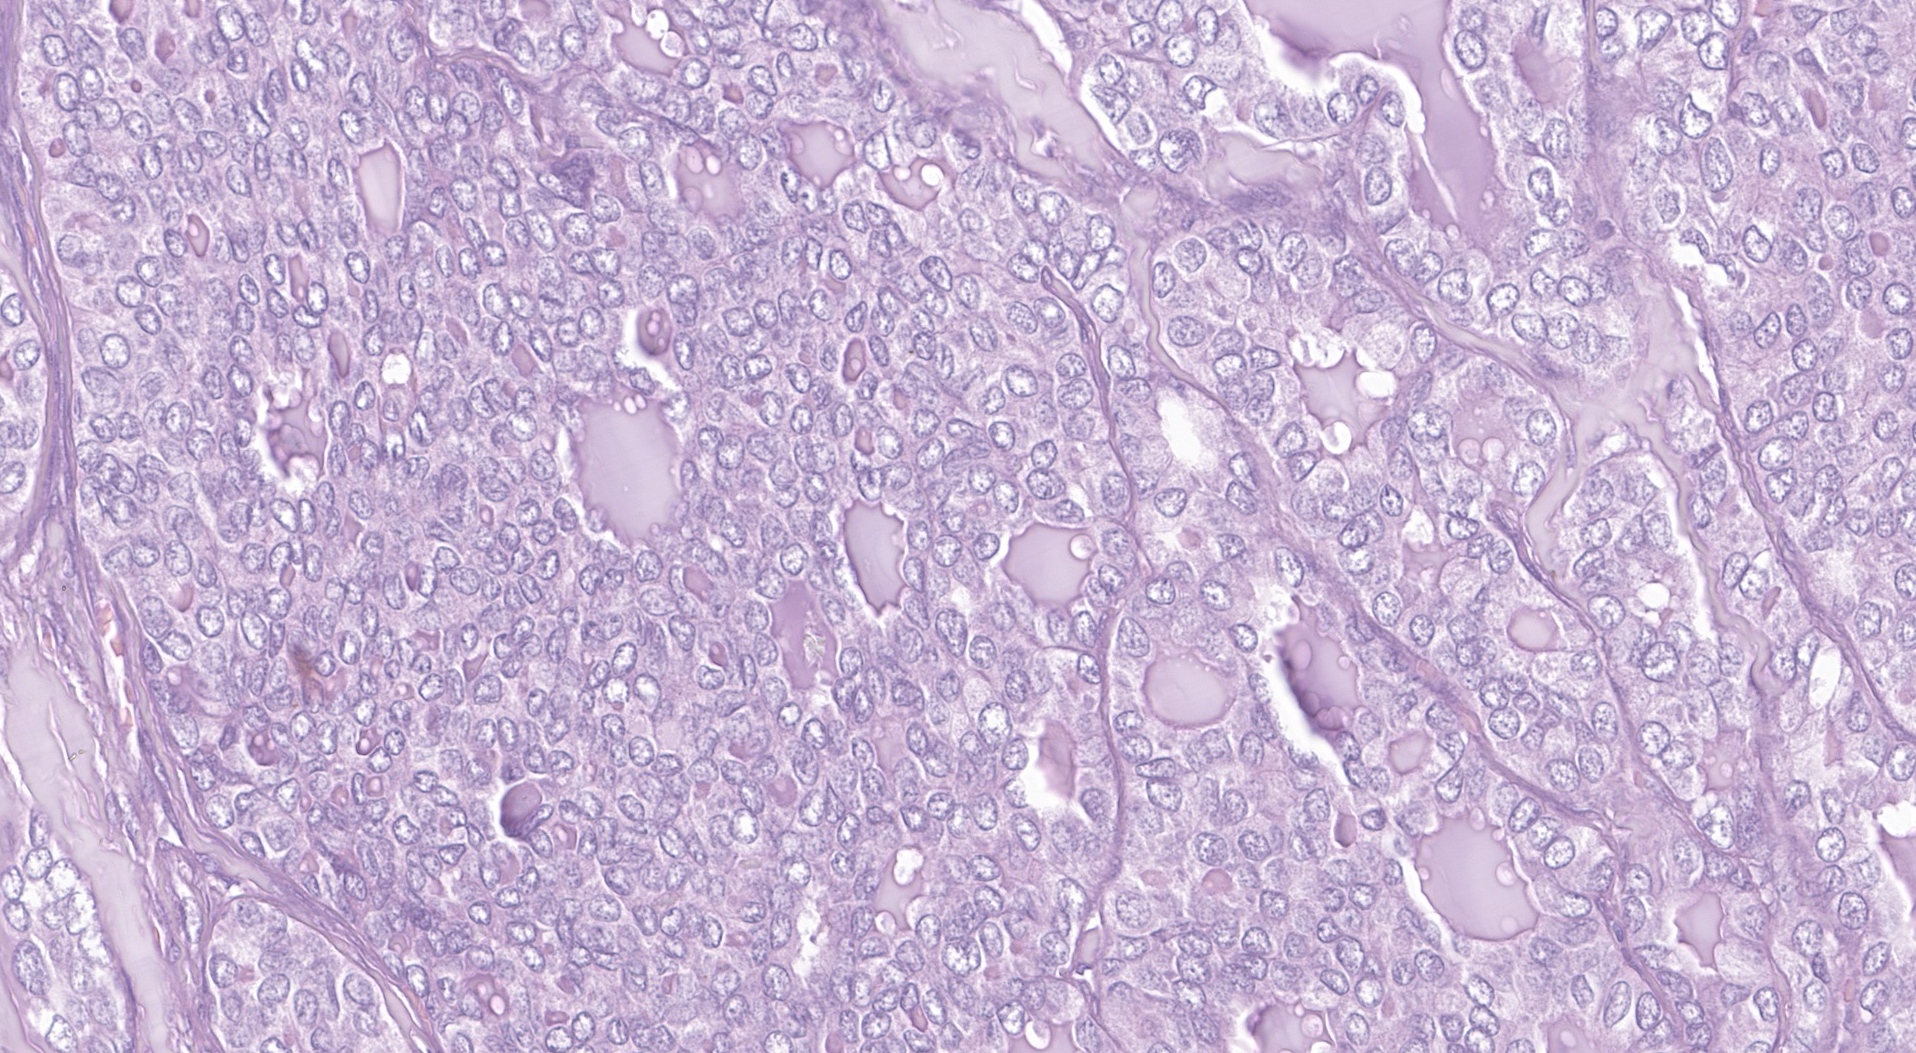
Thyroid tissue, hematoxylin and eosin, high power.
The findings are consistent with papillary carcinoma of the thyroid.